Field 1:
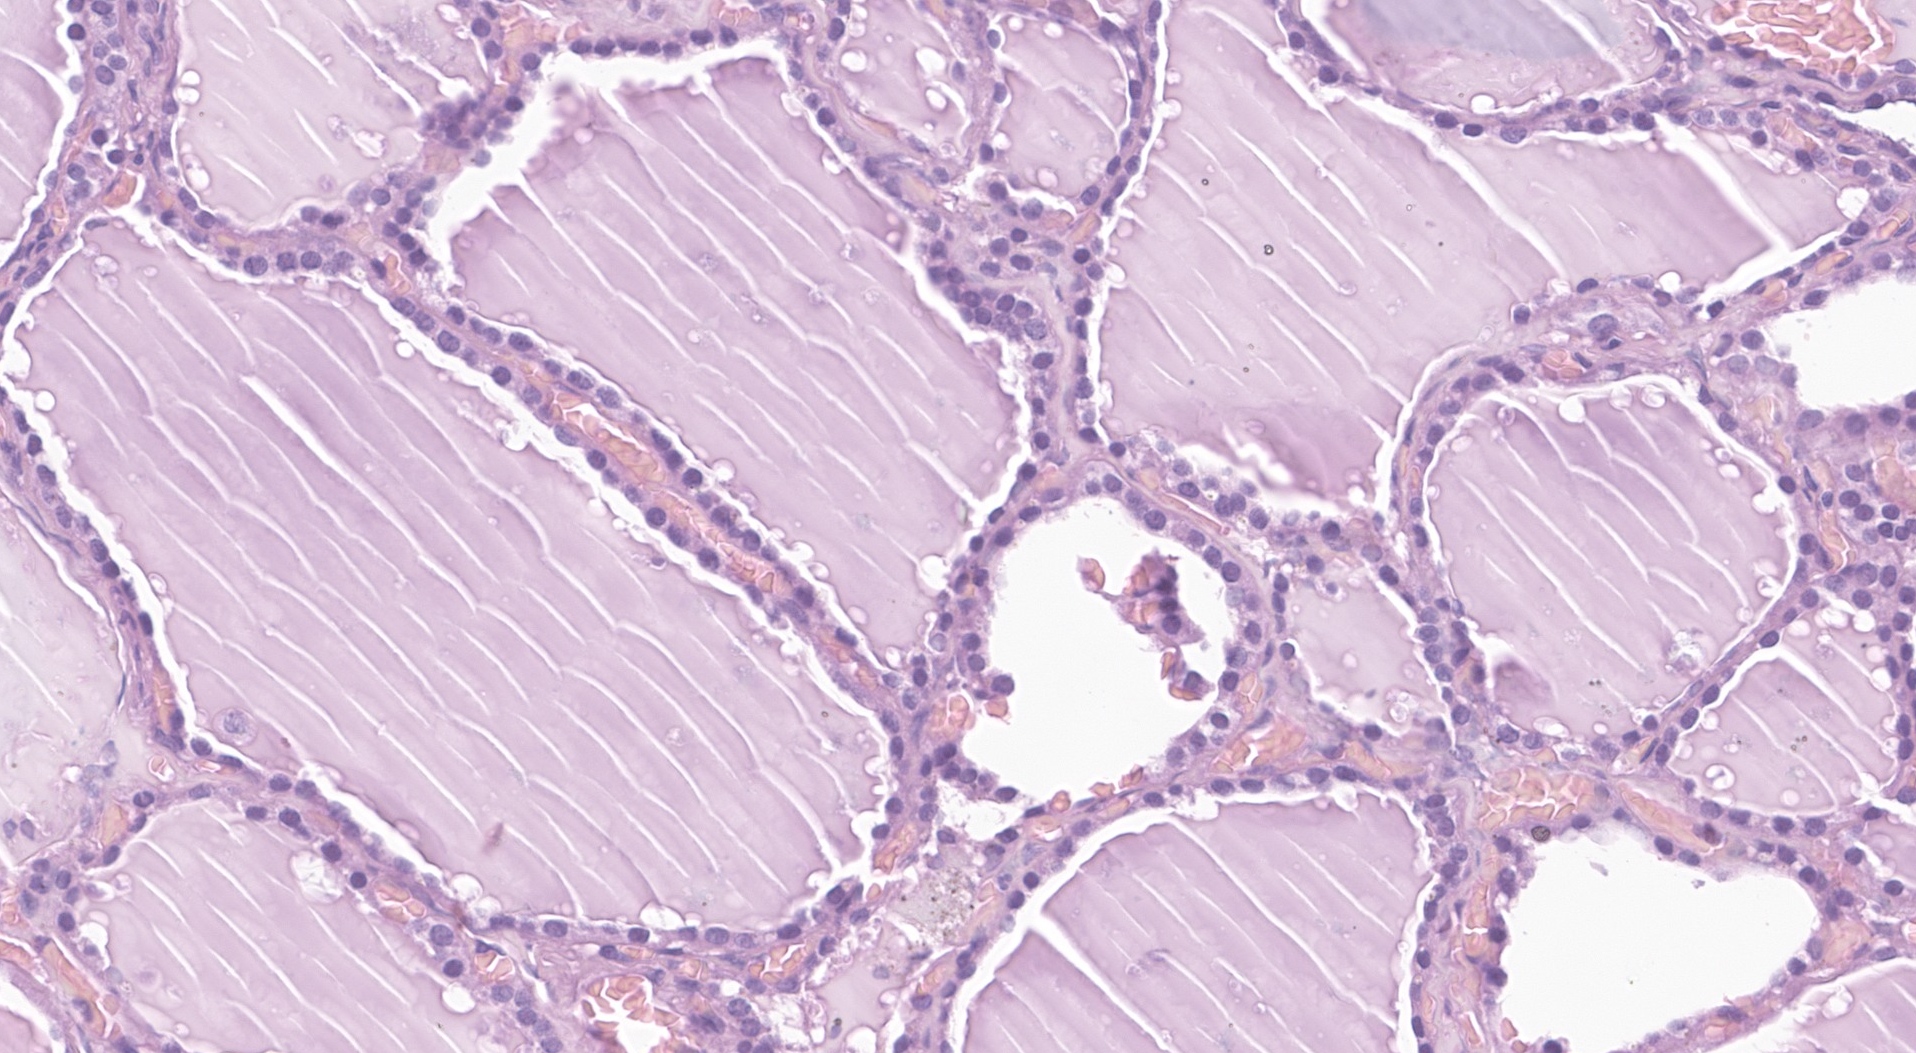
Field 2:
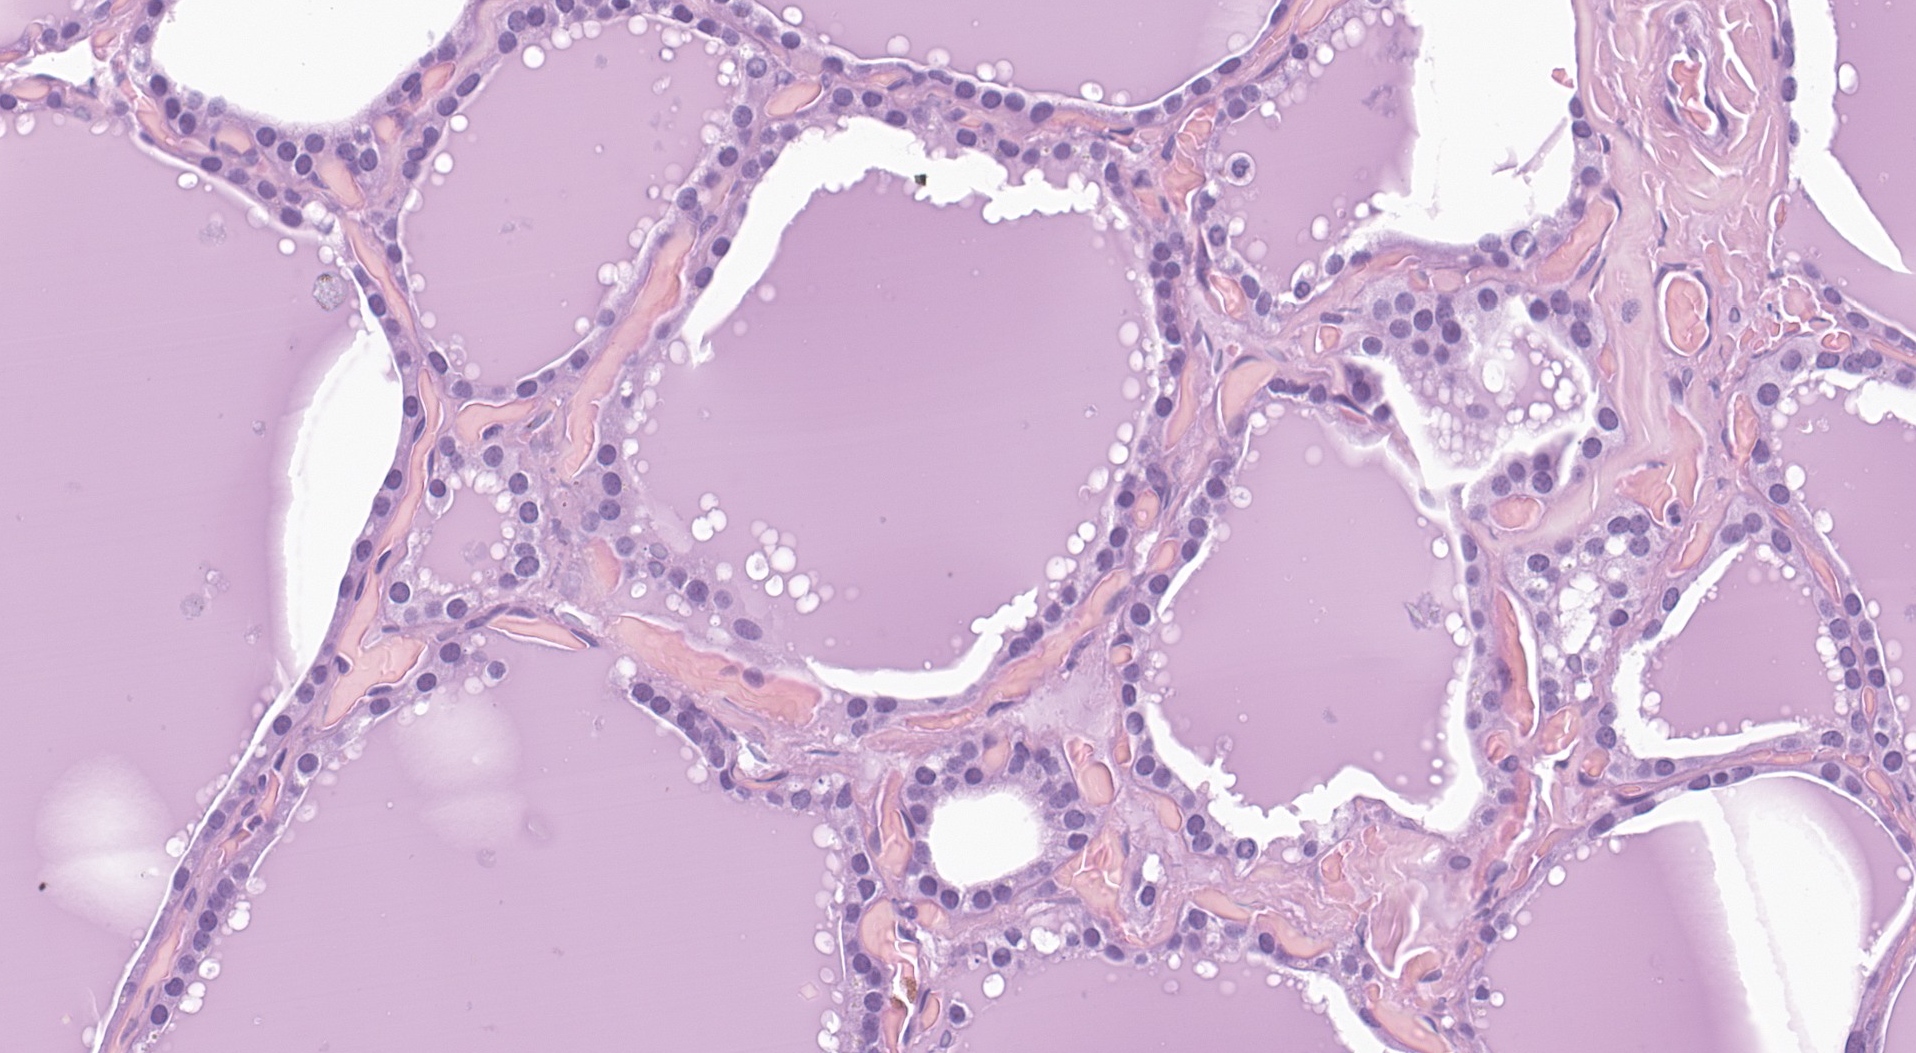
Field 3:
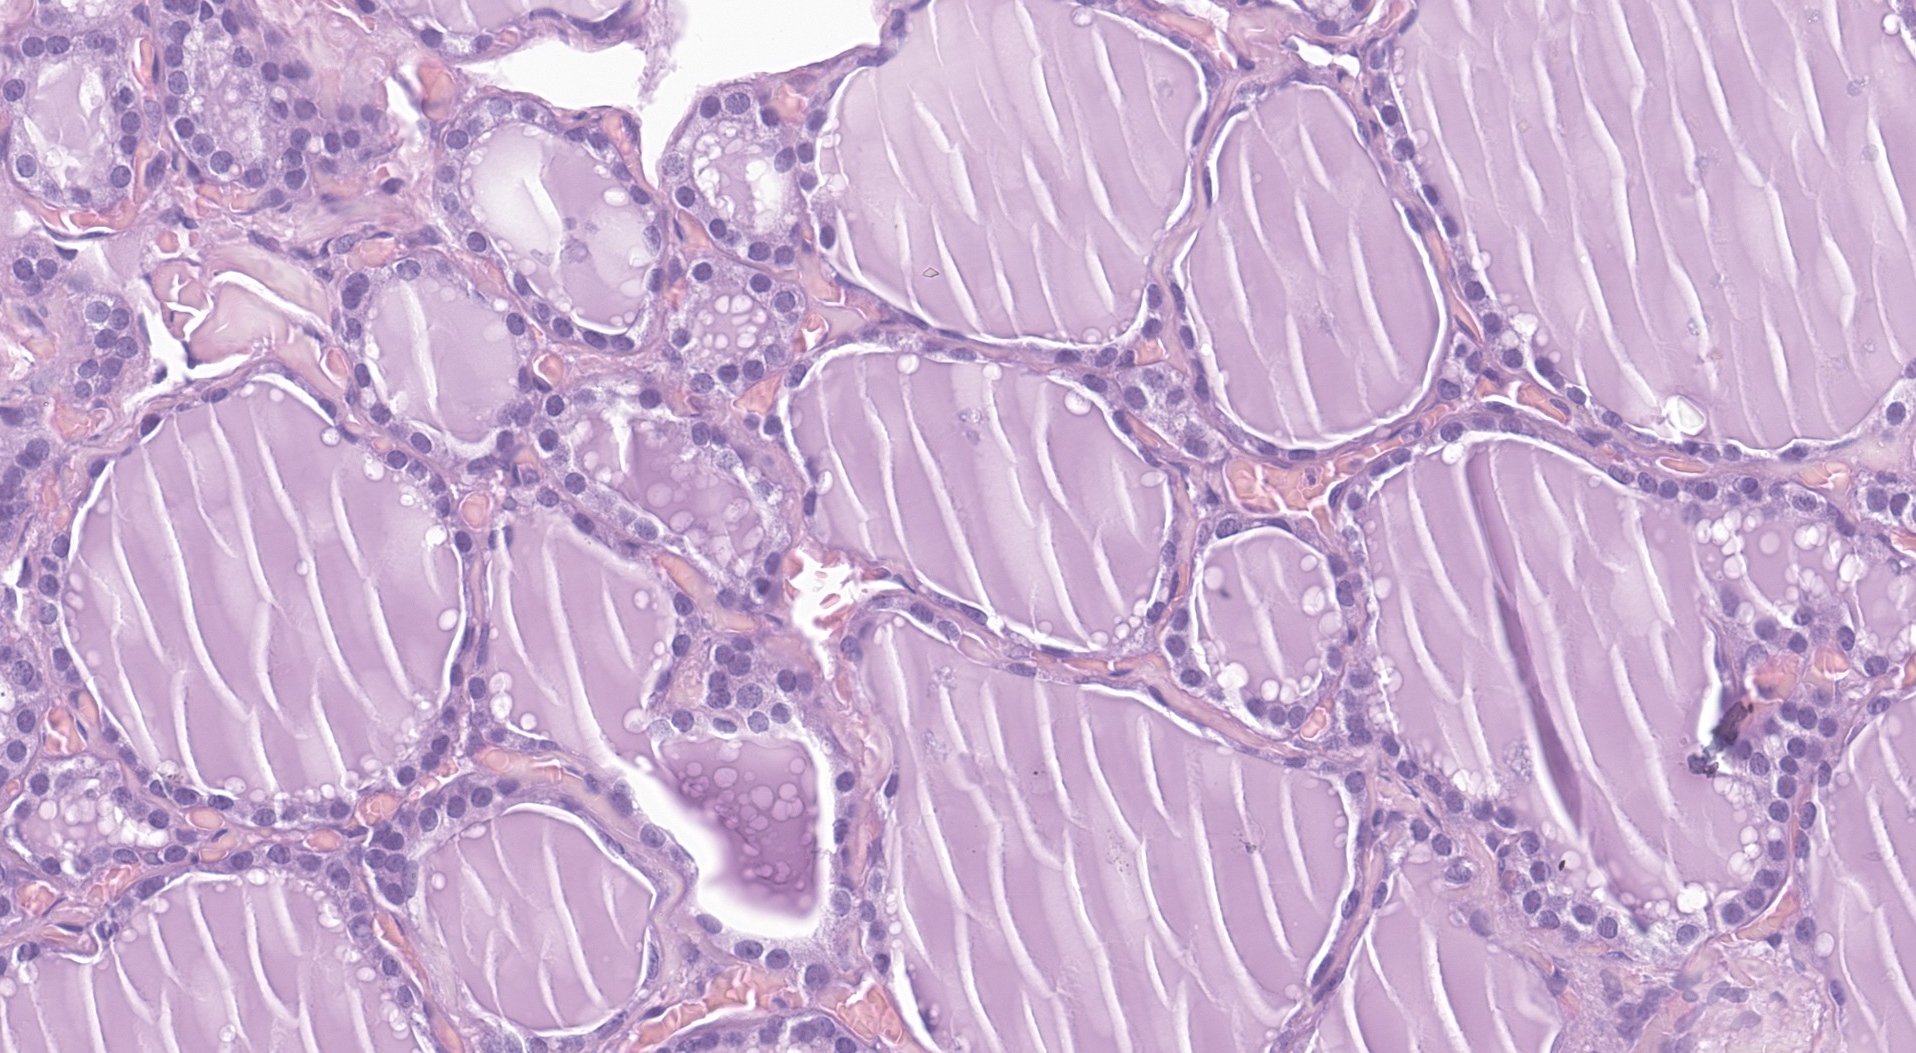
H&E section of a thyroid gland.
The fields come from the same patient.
Field 1: no sign of papillary carcinoma.
Field 2: no sign of papillary carcinoma.
Field 3: no sign of papillary carcinoma.